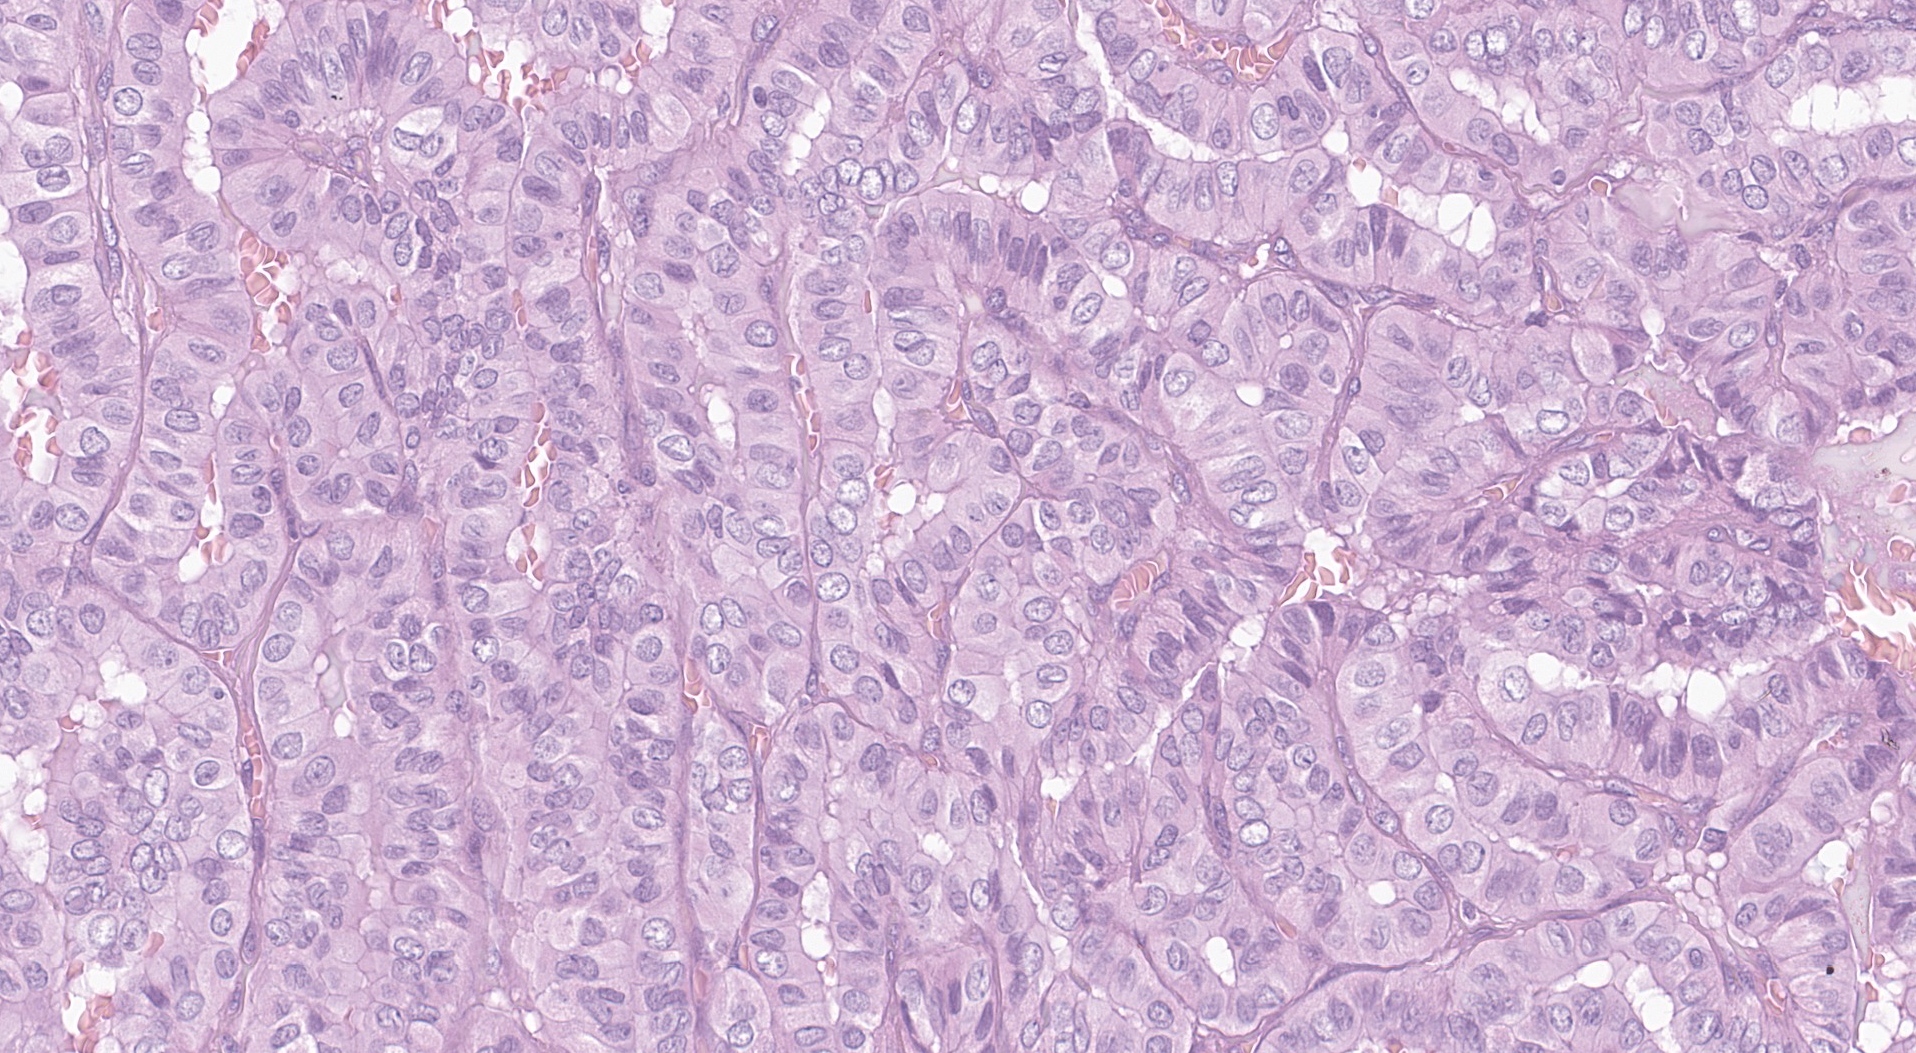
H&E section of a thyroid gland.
Findings: consistent with papillary carcinoma.